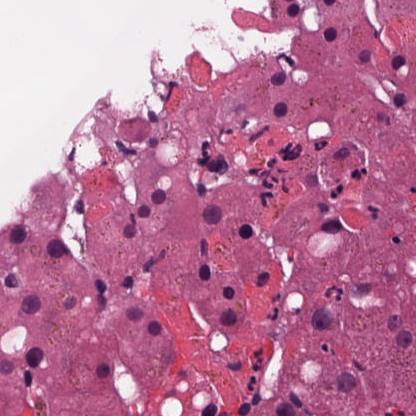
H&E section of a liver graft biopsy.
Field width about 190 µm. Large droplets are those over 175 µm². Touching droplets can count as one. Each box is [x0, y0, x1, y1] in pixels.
Fat droplets take up about 1.8% of the tissue in this field, only small droplets, 12 in all.